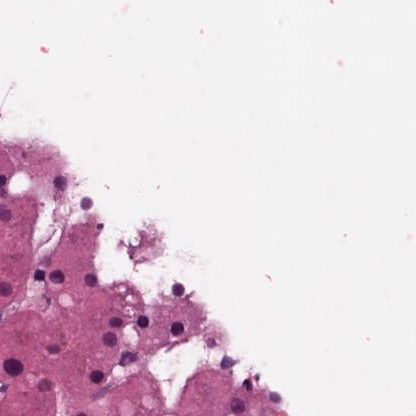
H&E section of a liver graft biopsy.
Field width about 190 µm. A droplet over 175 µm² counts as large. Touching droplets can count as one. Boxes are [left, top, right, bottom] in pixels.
Steatosis: about 2.2% of the tissue area
Pattern: only small droplets
Droplets: 8 small fat droplets